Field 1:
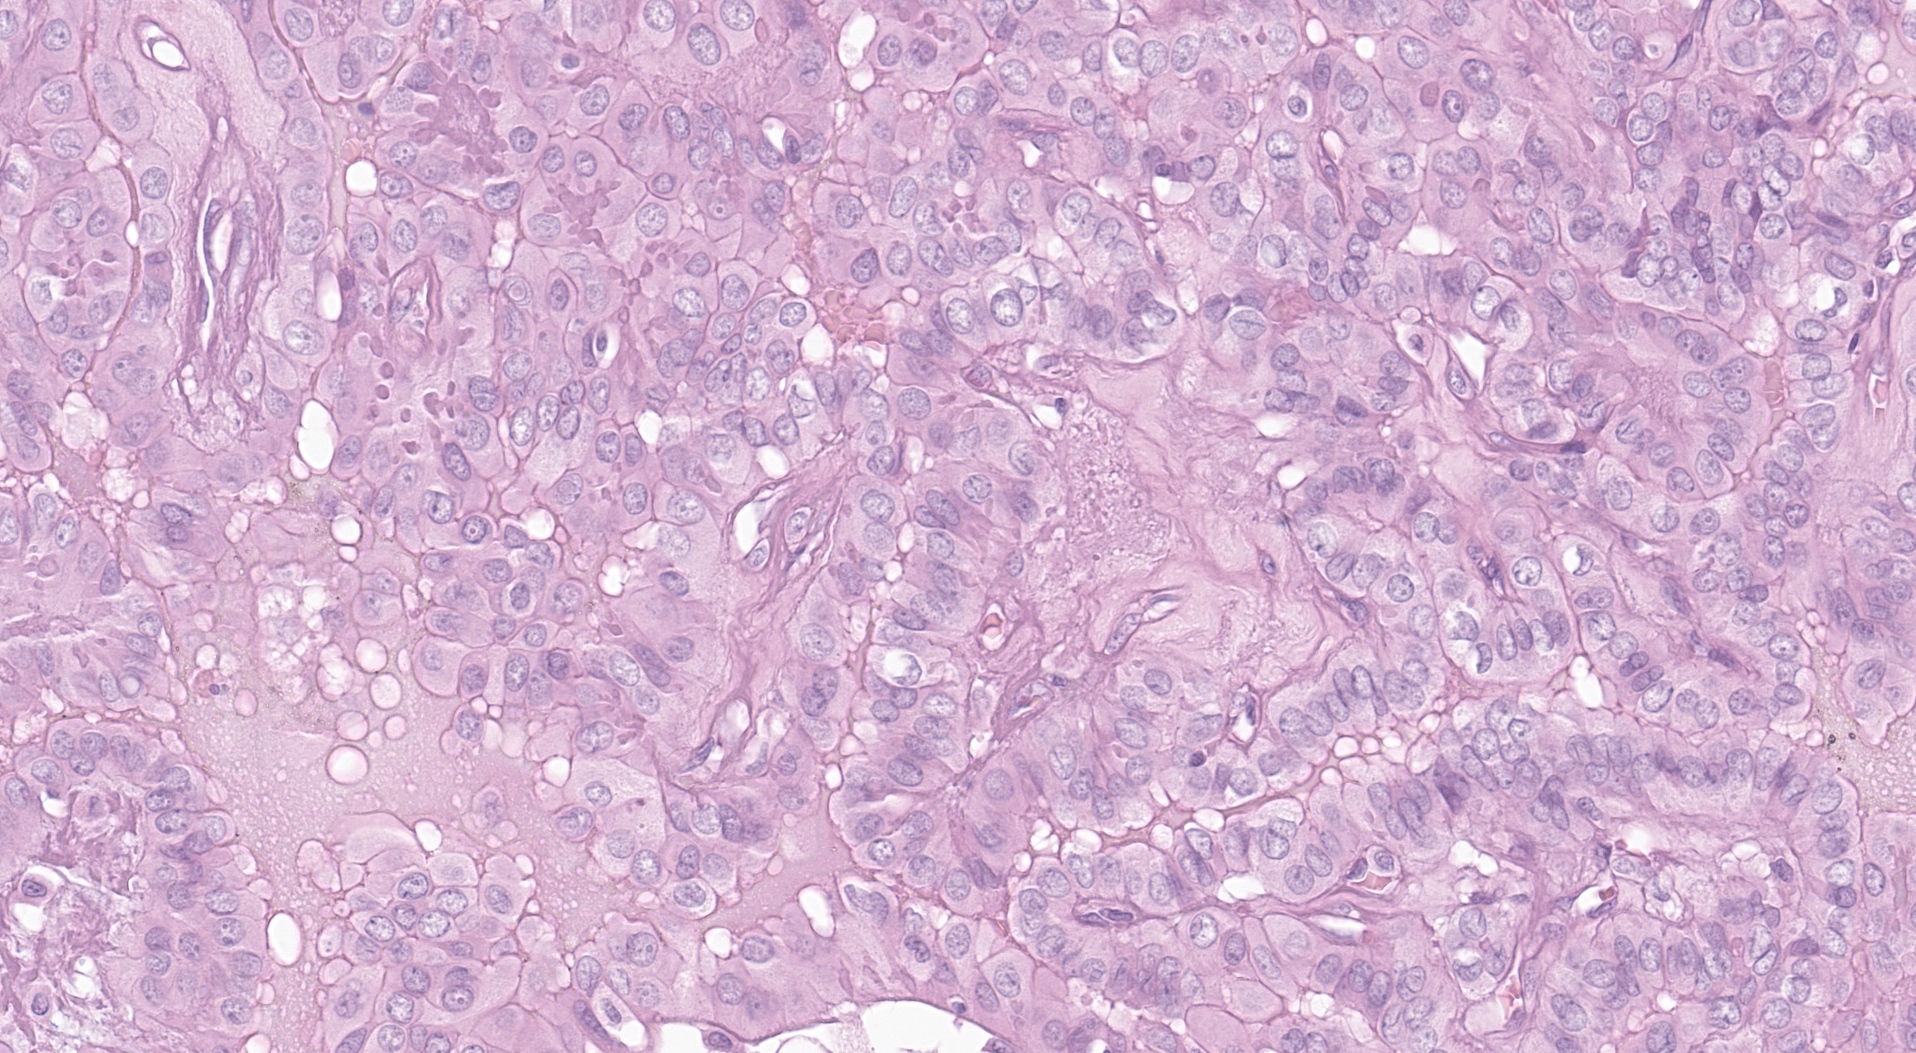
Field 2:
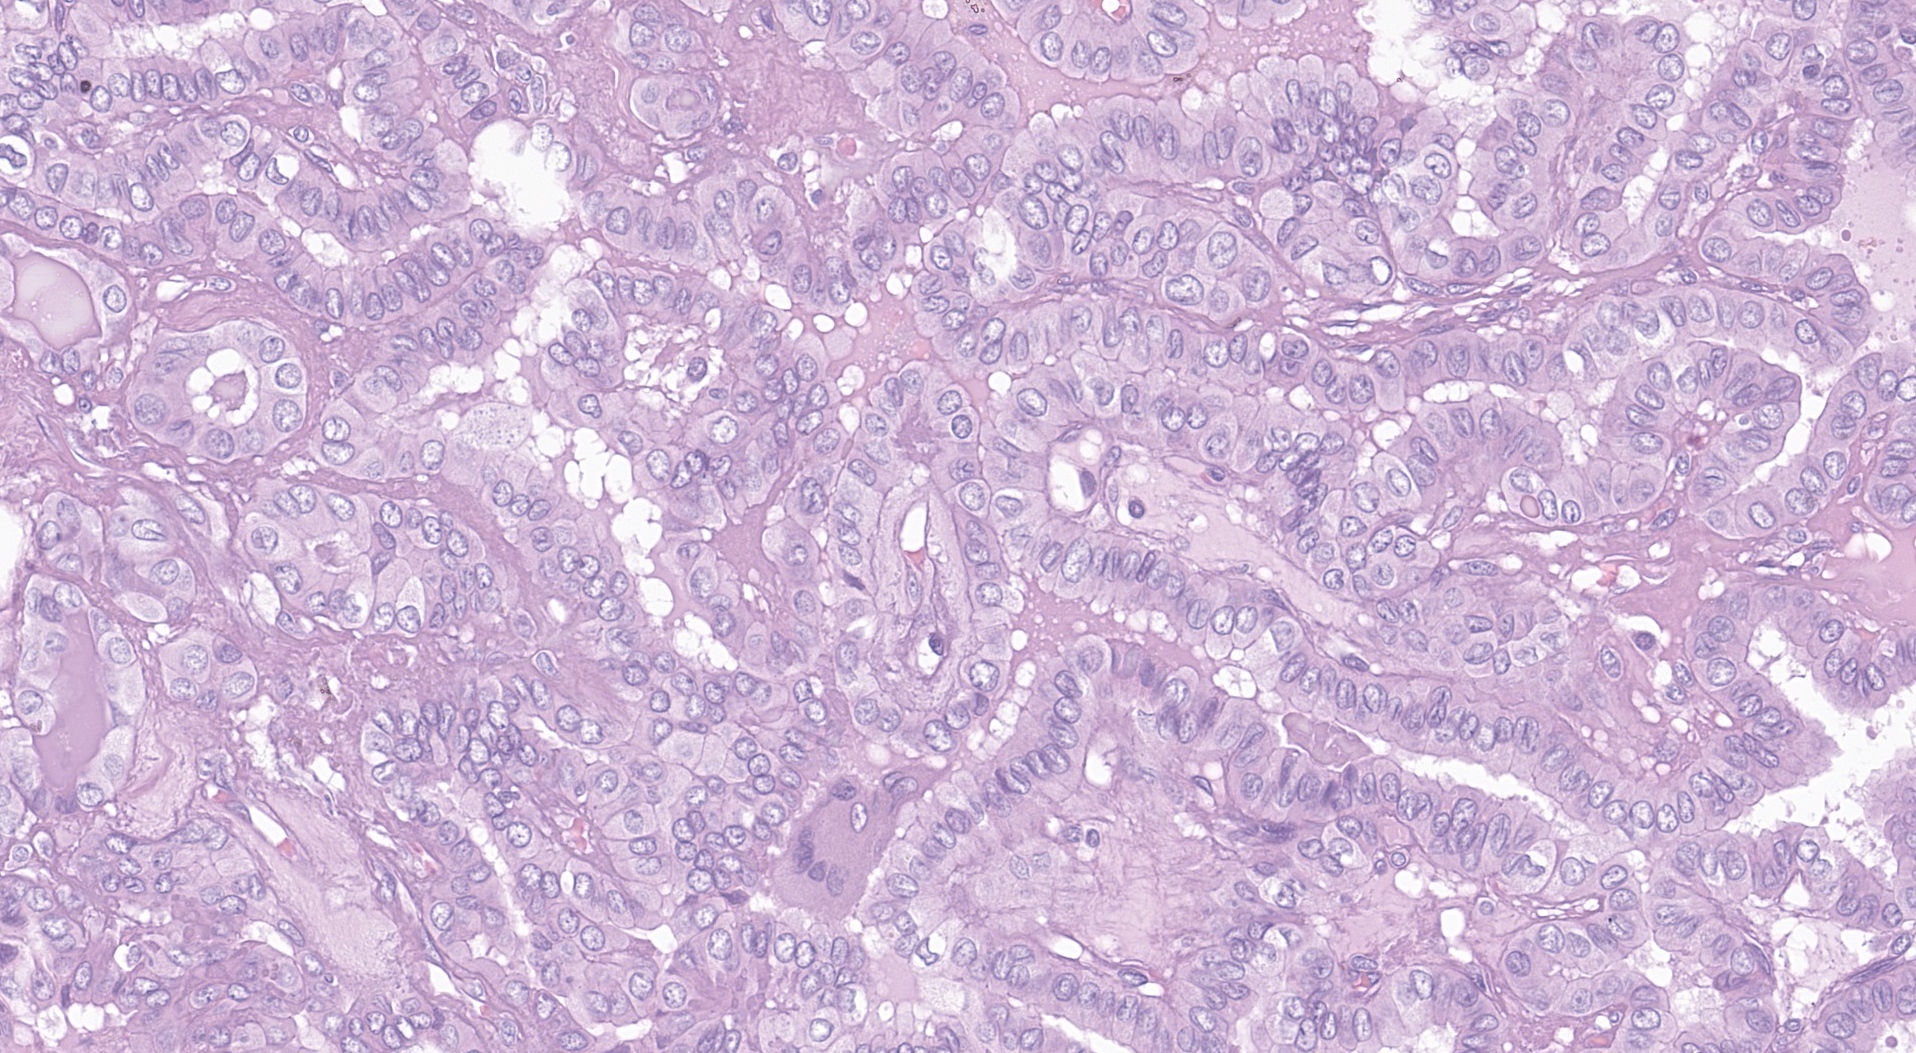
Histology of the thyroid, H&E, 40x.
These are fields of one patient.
The appearance is that of papillary thyroid carcinoma.